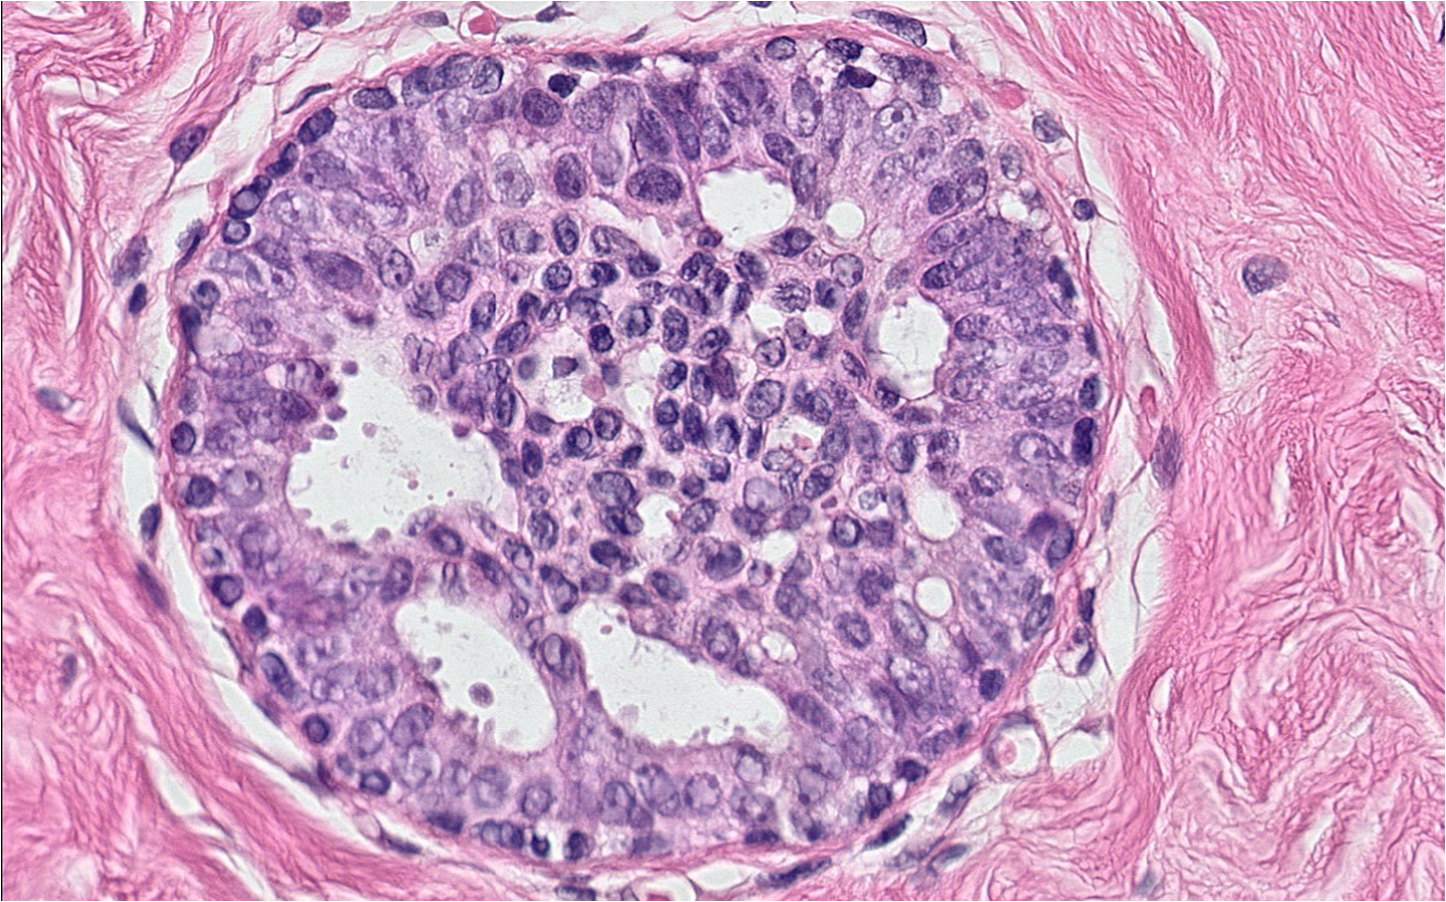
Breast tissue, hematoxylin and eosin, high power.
Intraductal lesion: usual ductal hyperplasia (UDH).